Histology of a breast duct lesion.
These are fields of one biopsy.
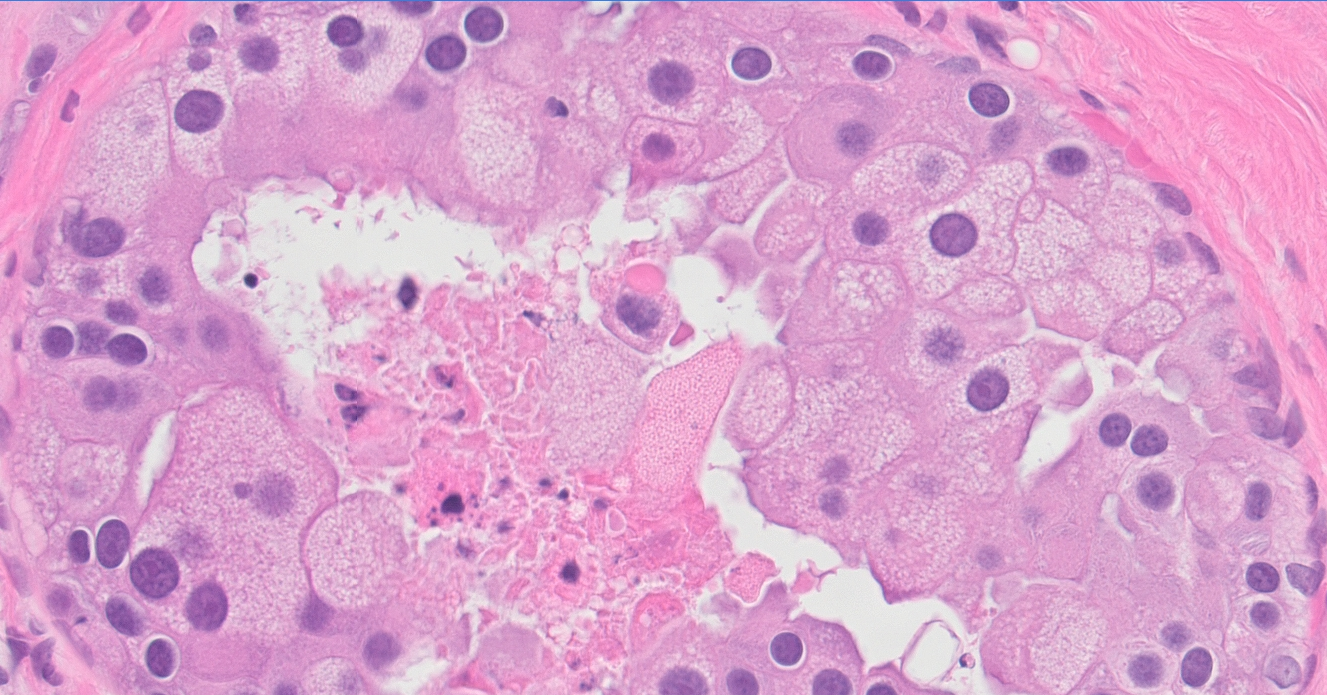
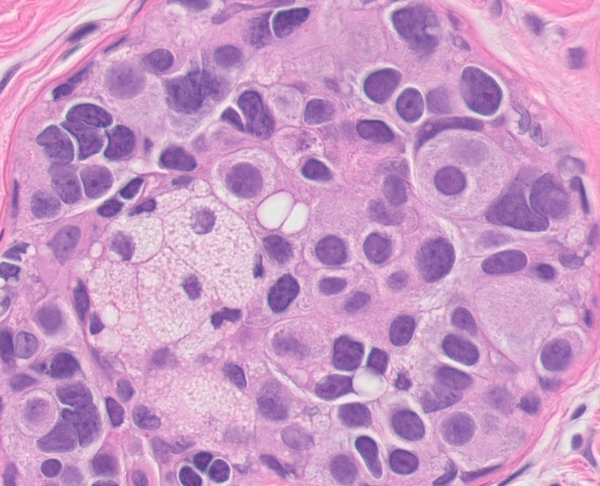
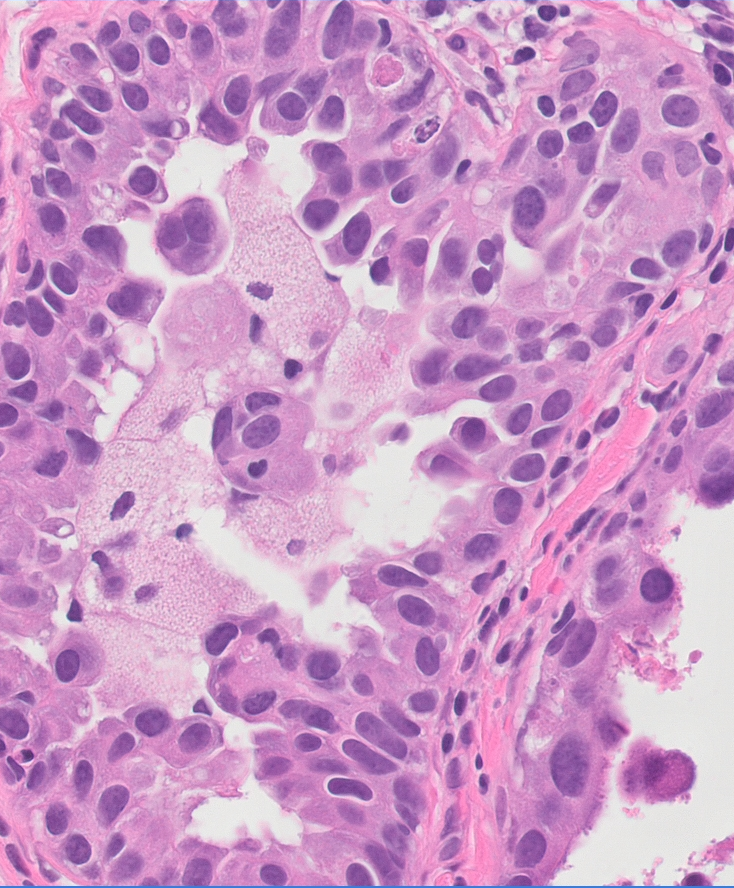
The findings are those of ductal carcinoma in situ (DCIS), intermediate nuclear grade.